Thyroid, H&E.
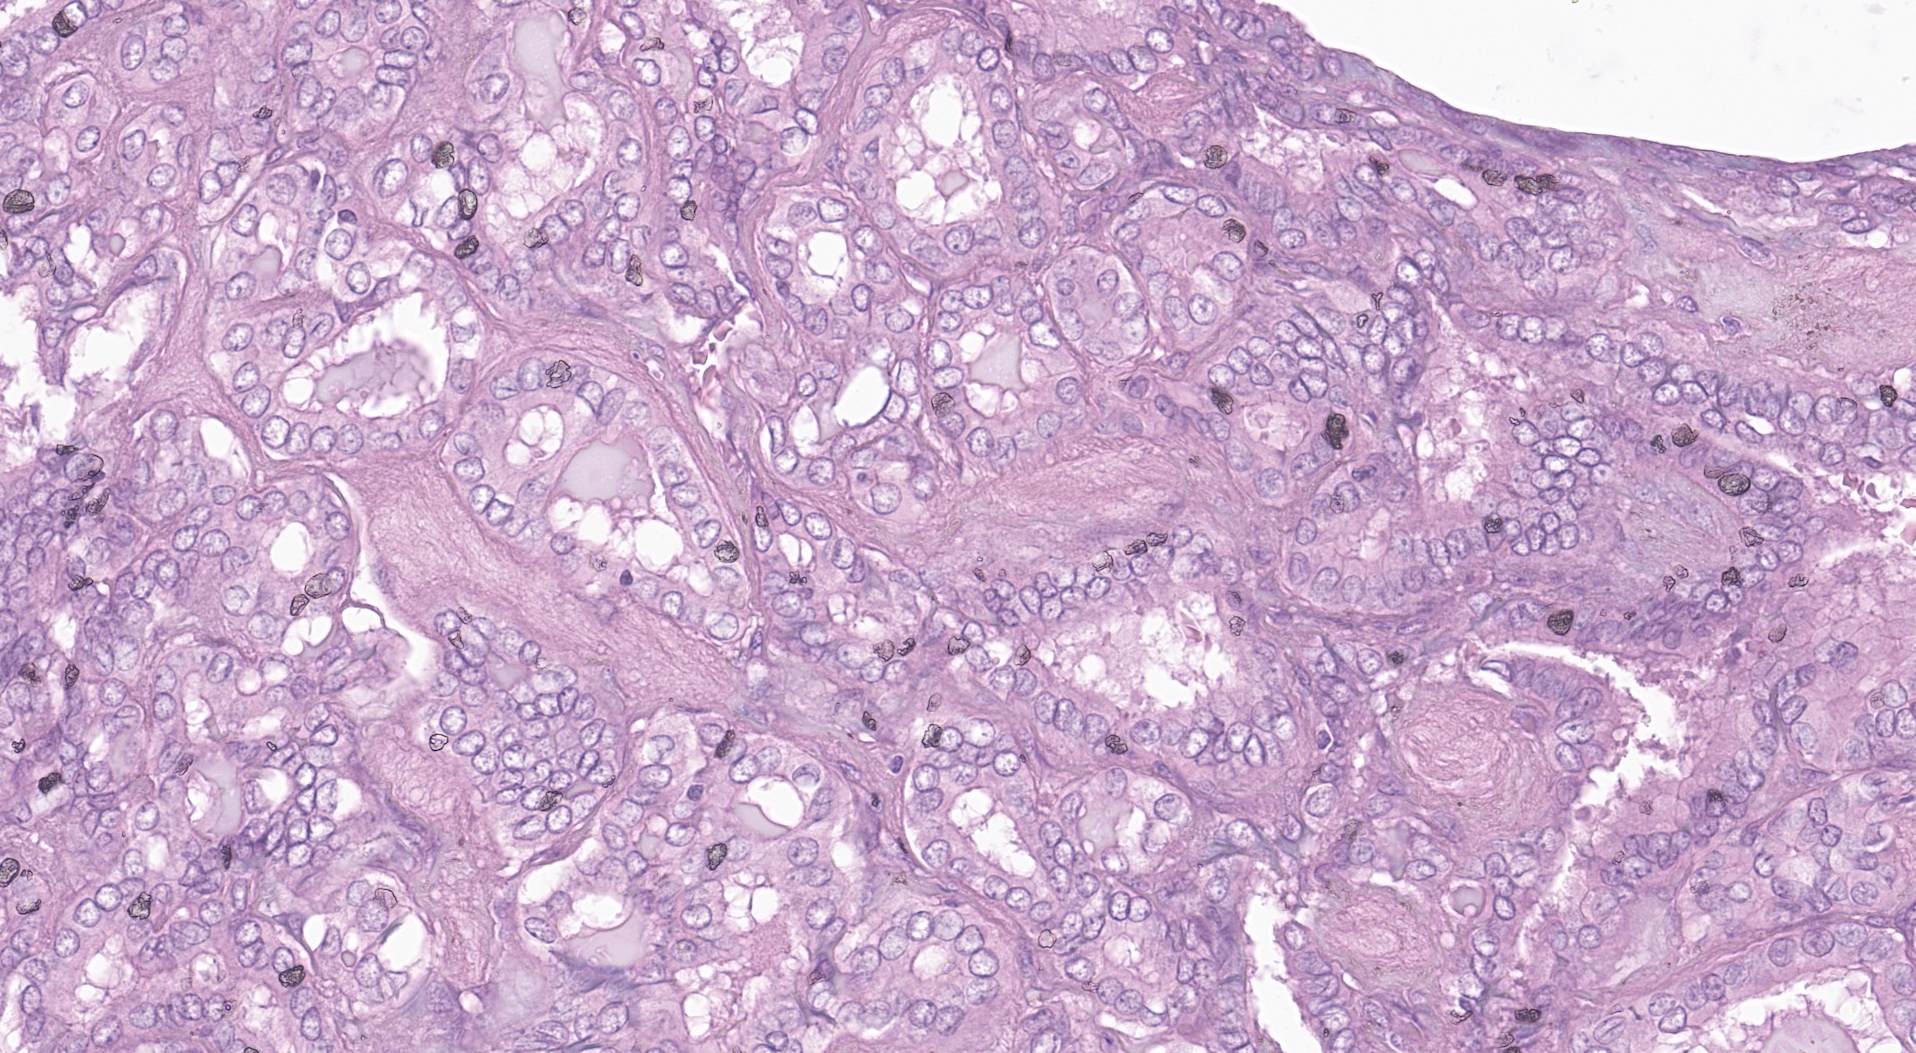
The findings are consistent with papillary carcinoma of the thyroid.